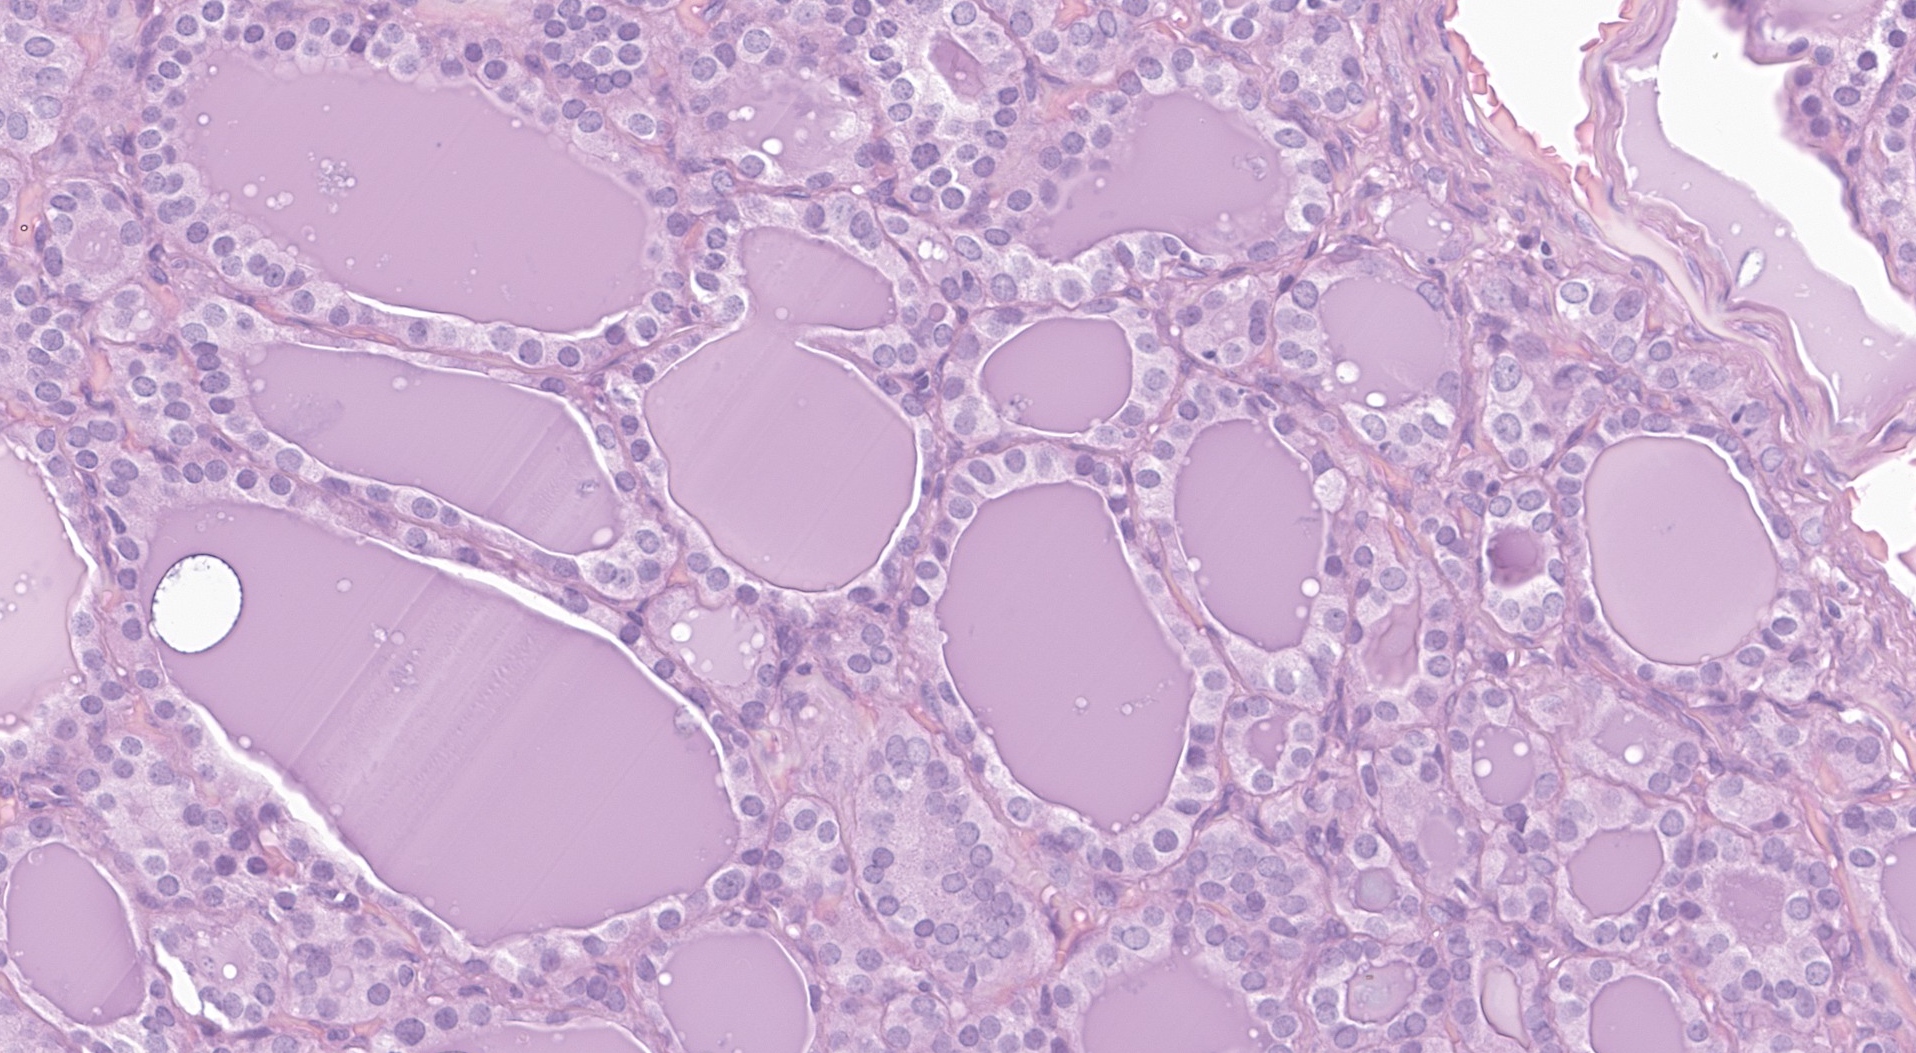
Thyroid tissue, hematoxylin and eosin, high power.
Findings: thyroid tissue without features of papillary carcinoma.